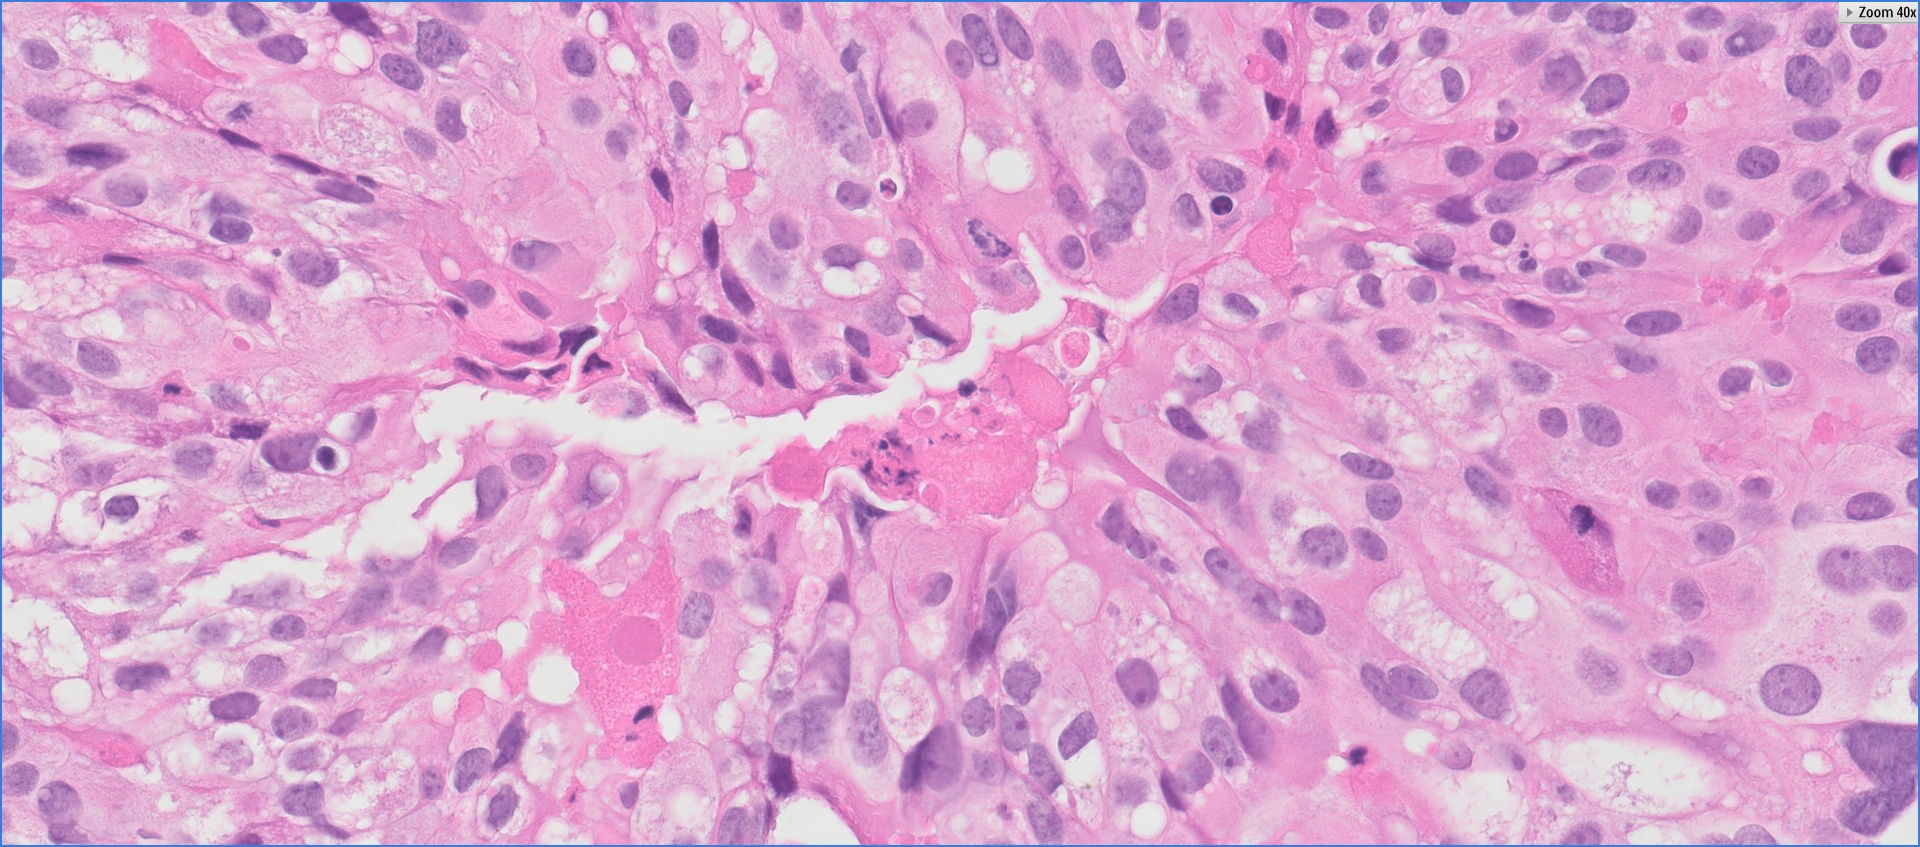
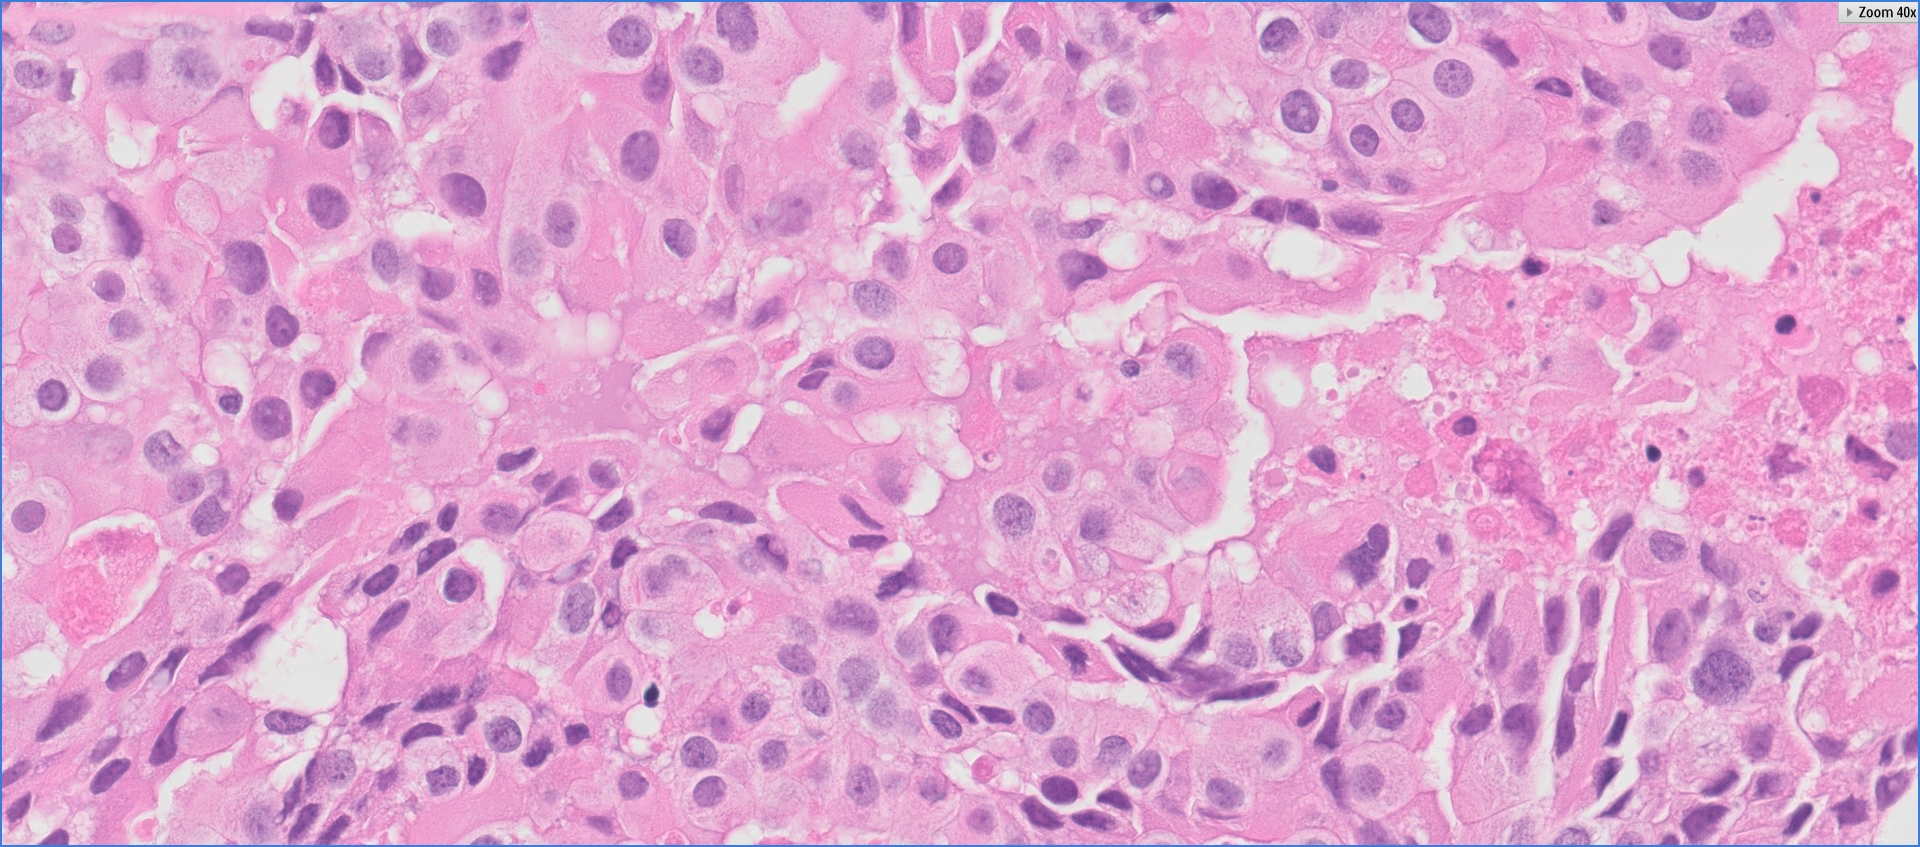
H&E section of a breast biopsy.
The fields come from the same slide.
This is ductal carcinoma in situ (DCIS), high grade.